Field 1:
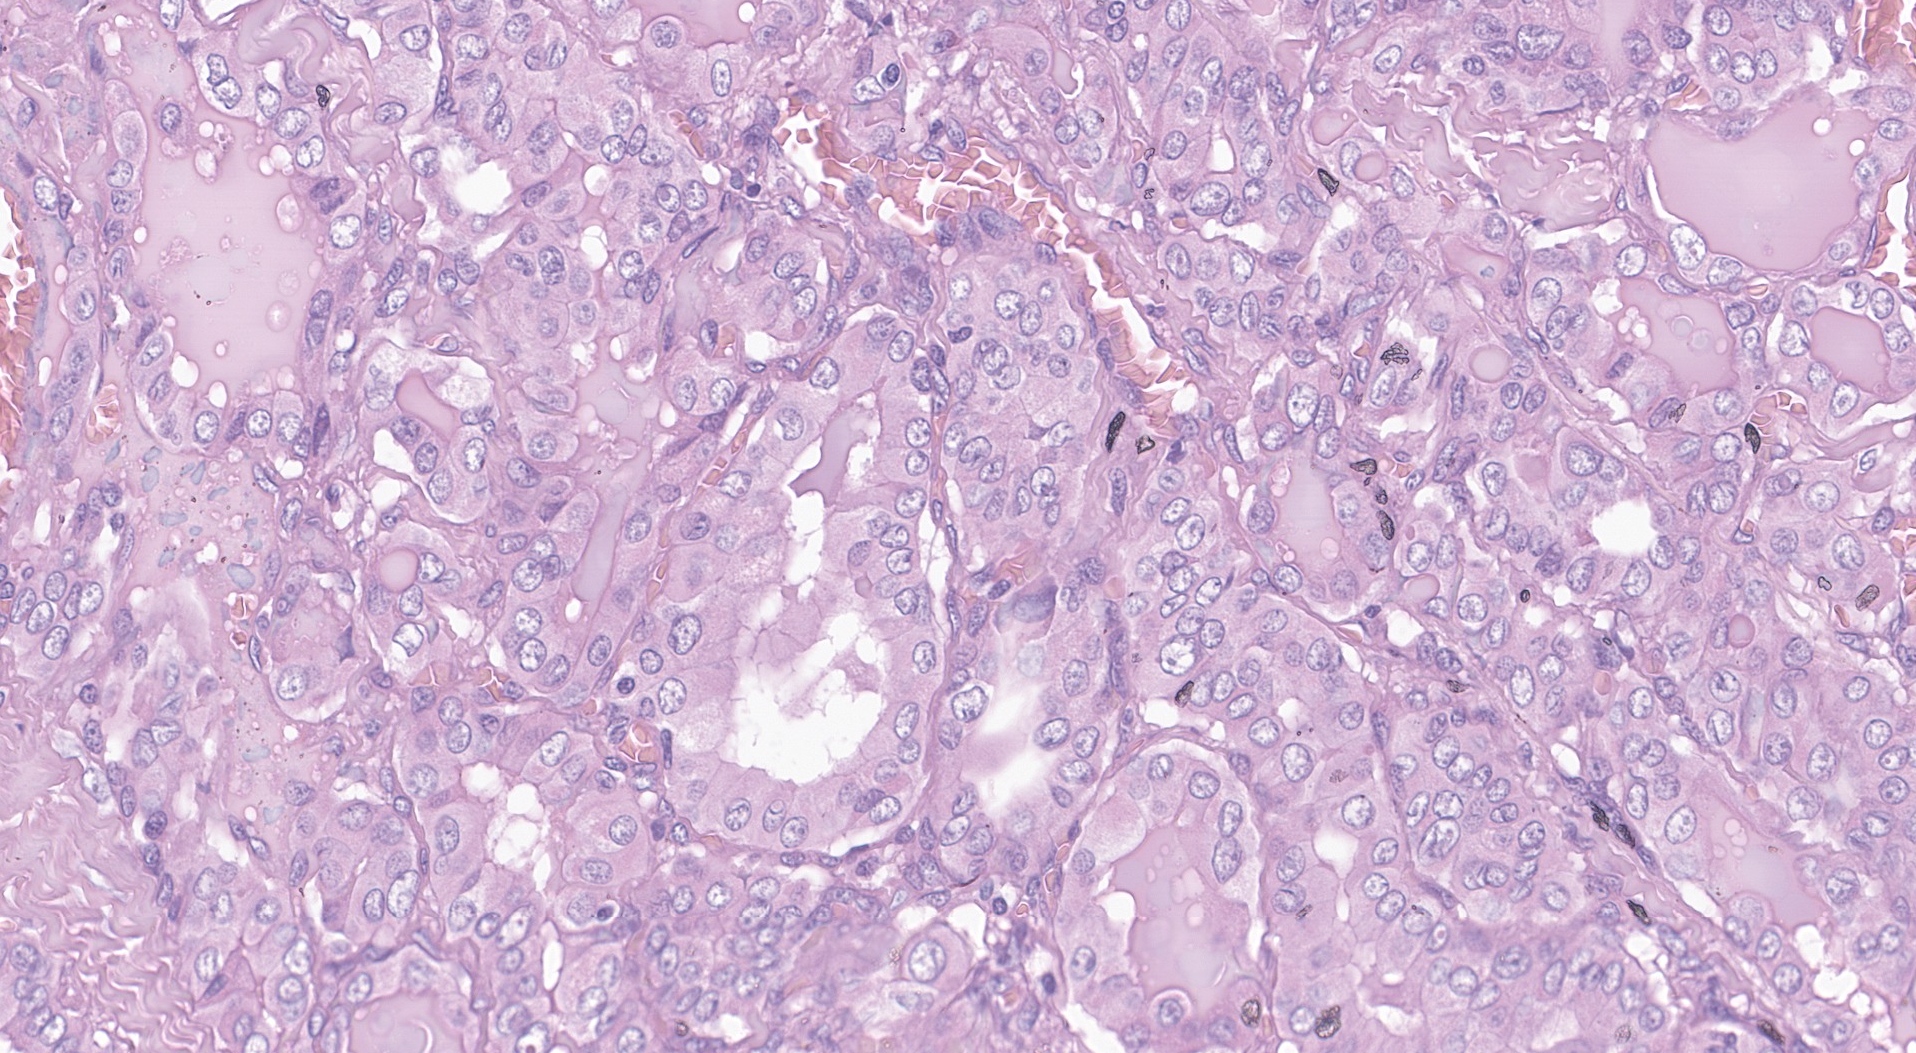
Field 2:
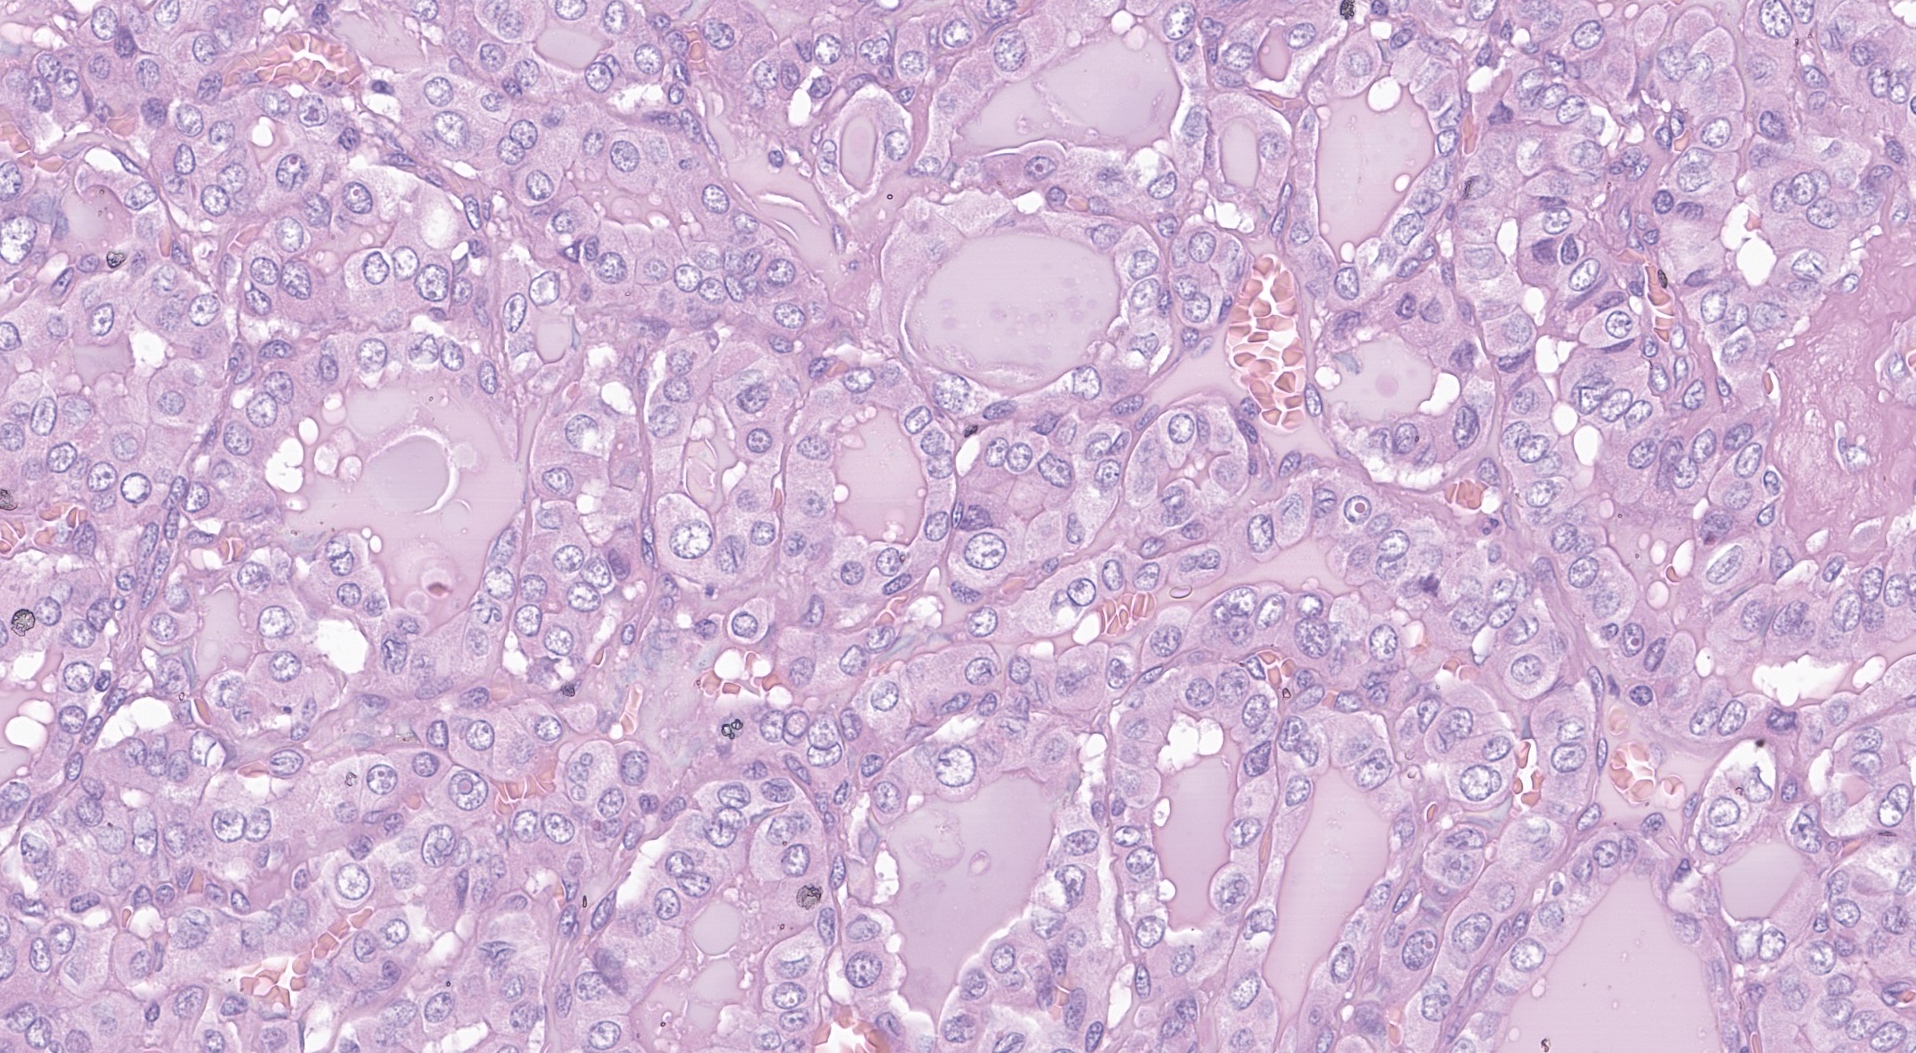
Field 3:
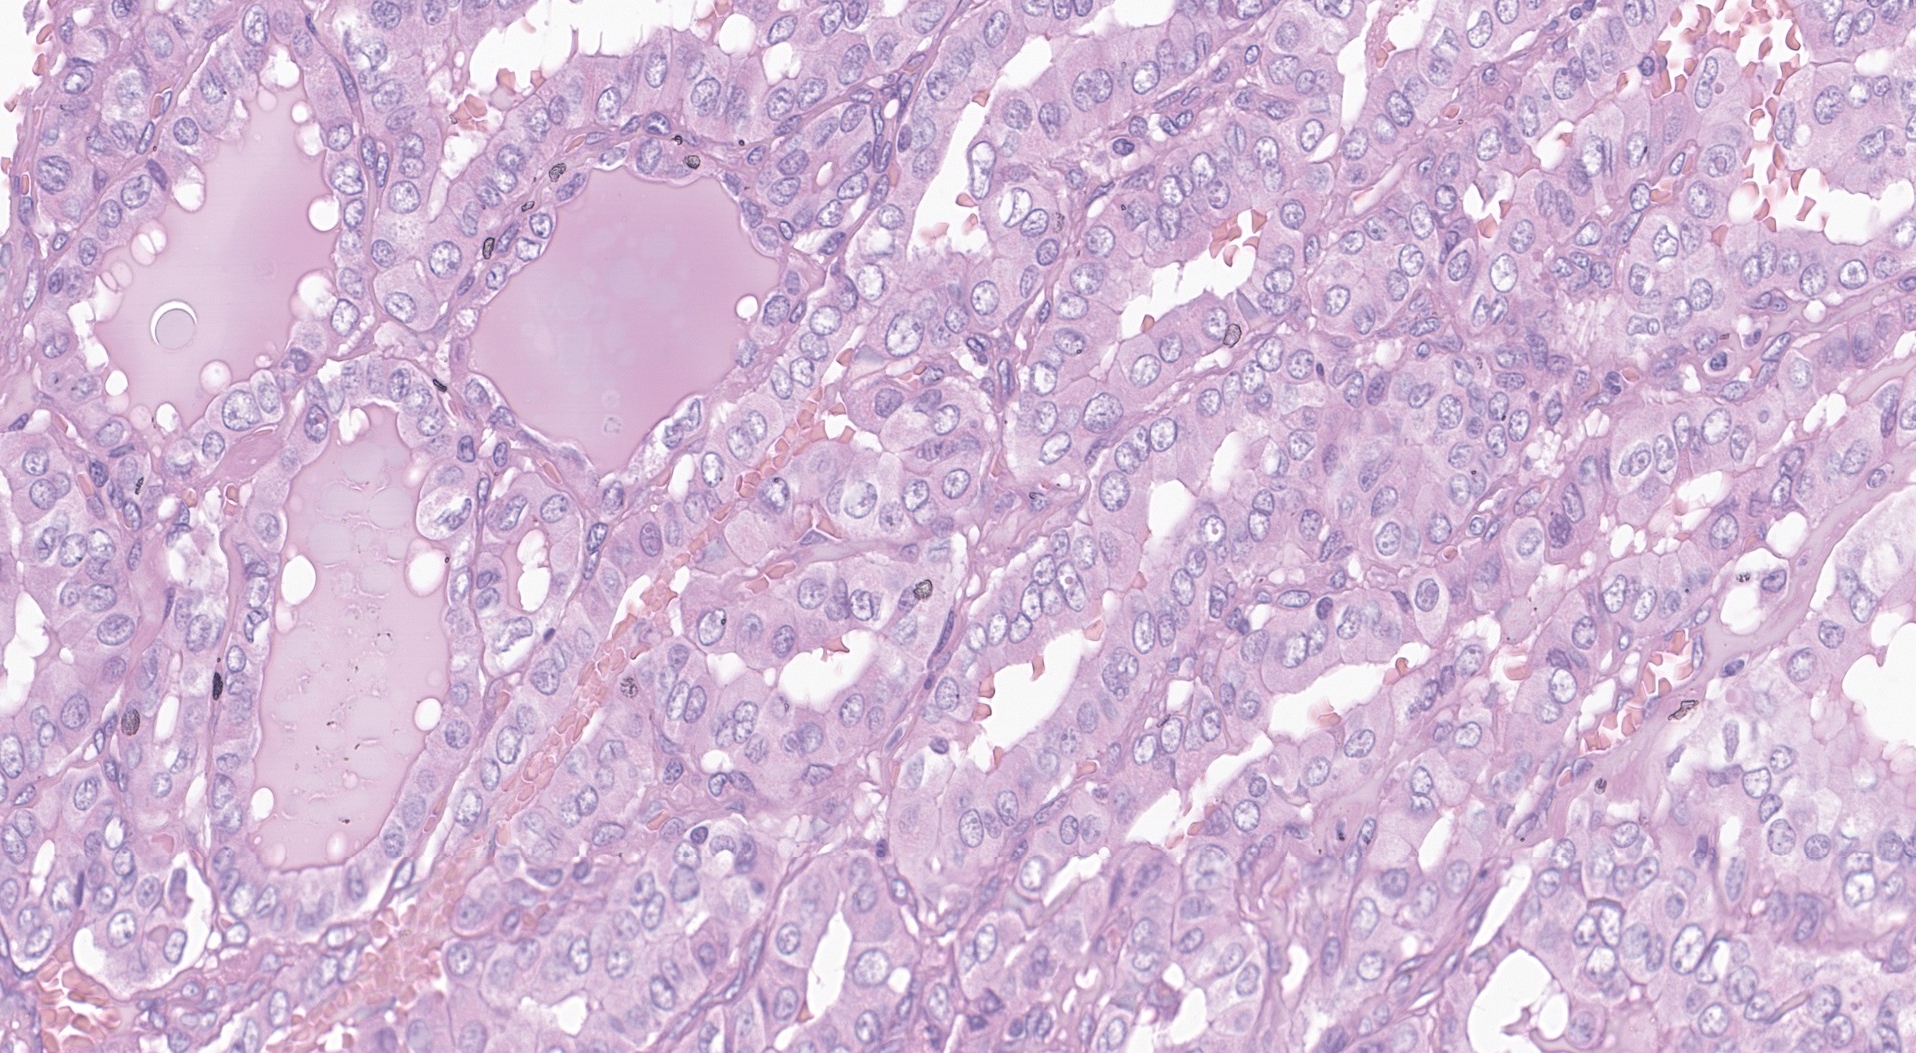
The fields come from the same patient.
Thyroid, H&E.
Field 1: features of papillary thyroid carcinoma (PTC).
Field 2: features of papillary thyroid carcinoma (PTC).
Field 3: features of papillary thyroid carcinoma (PTC).